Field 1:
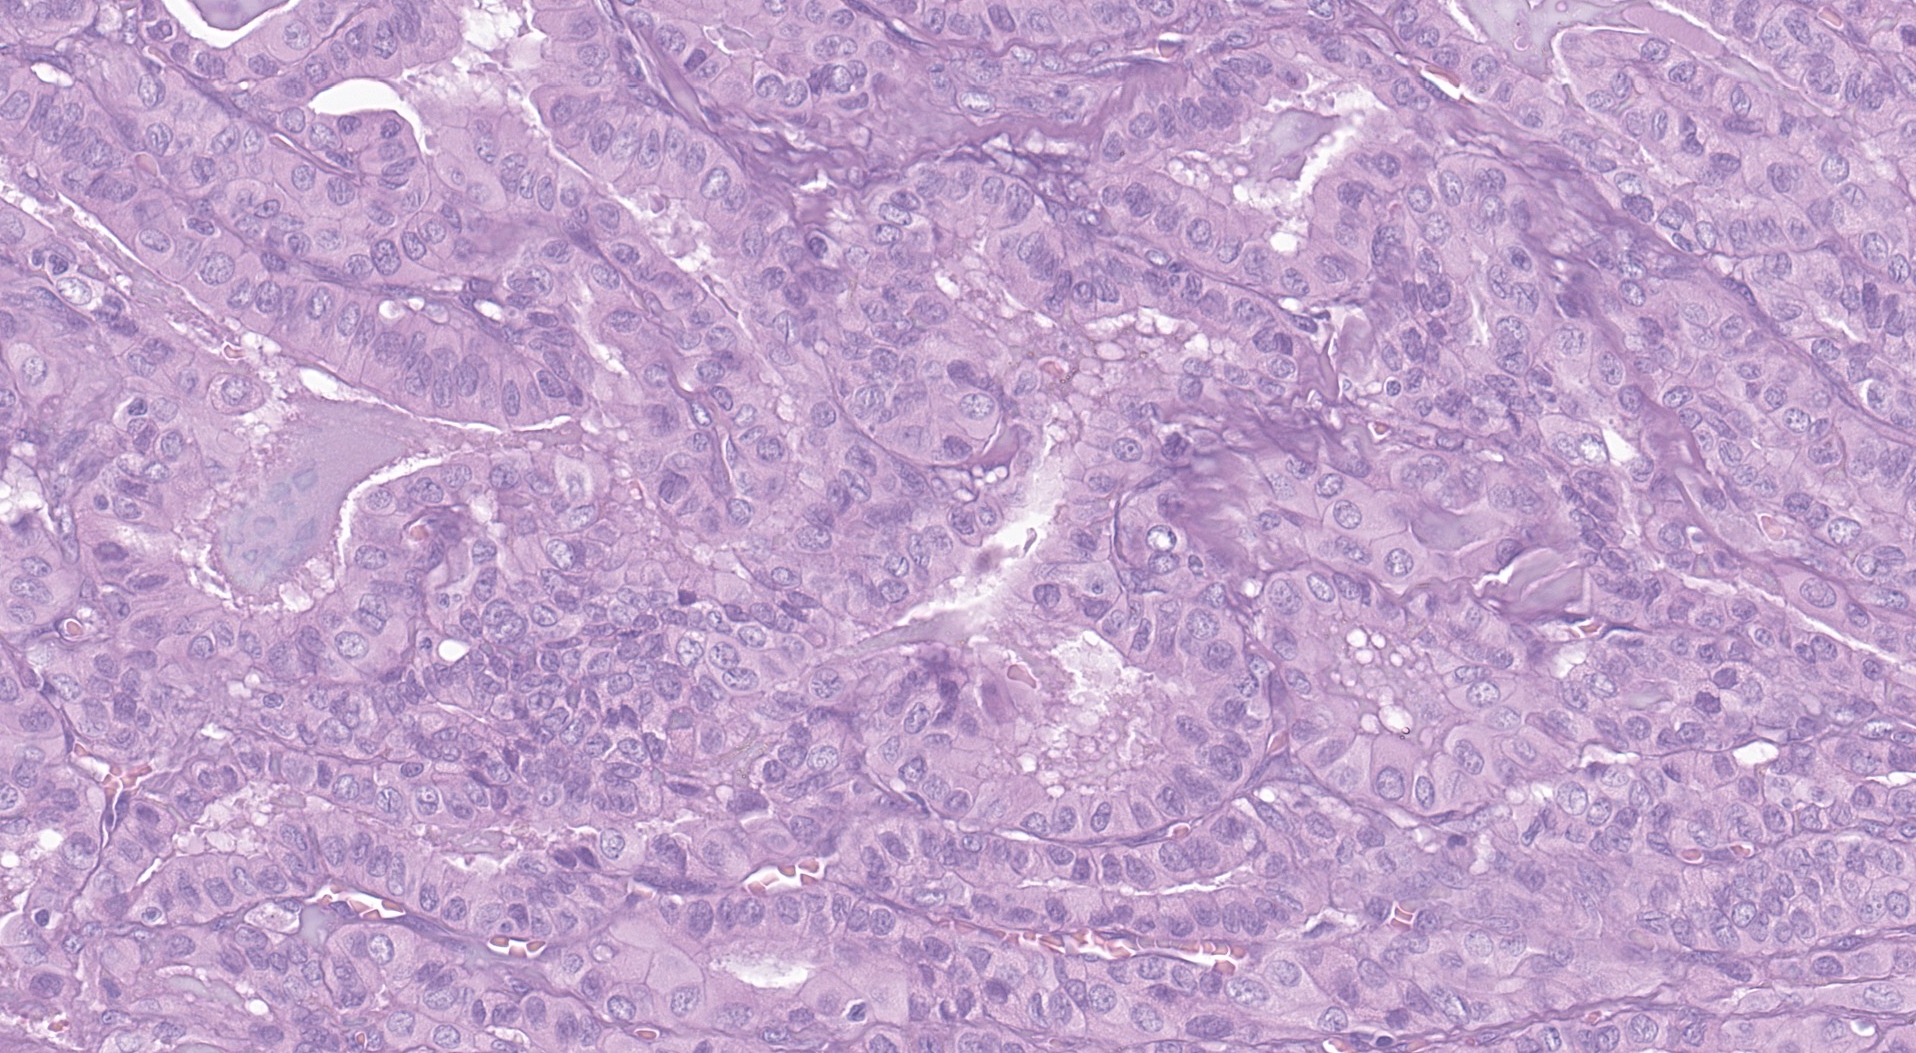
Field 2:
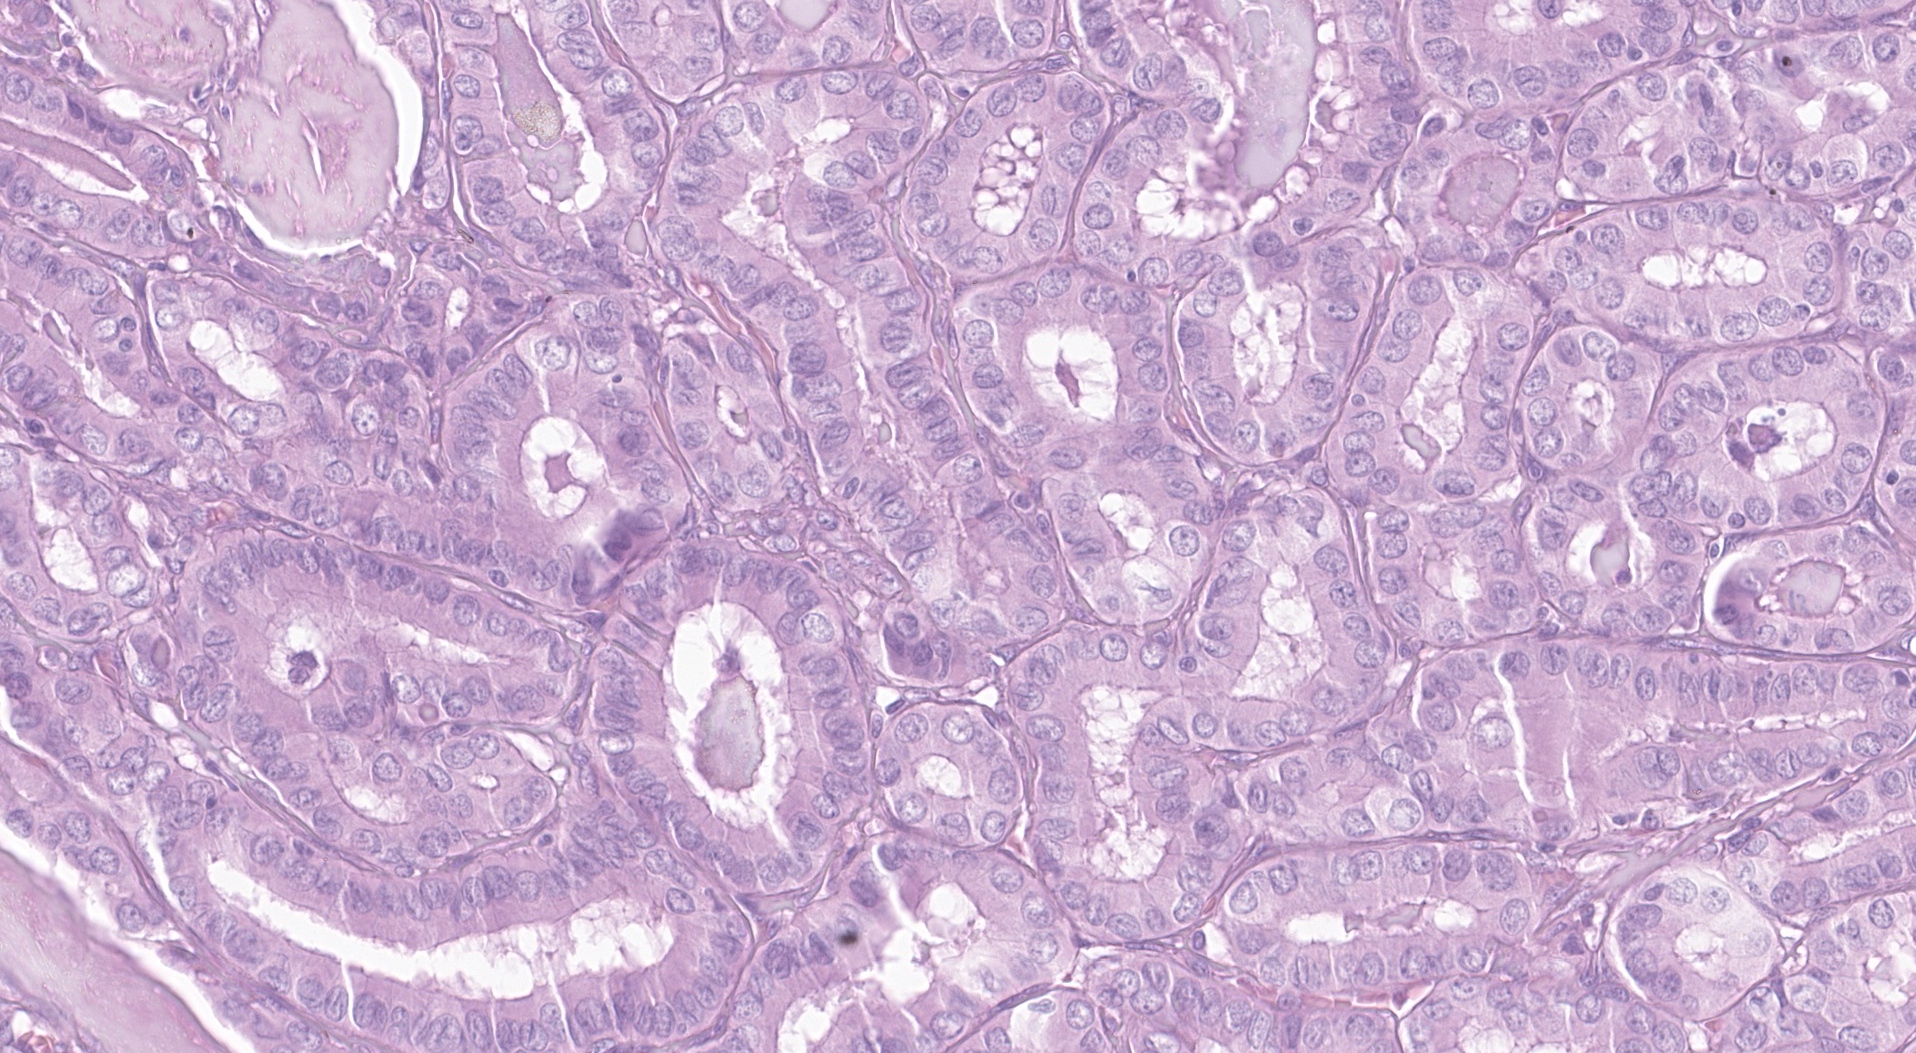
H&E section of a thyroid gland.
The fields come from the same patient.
The tissue shows features of papillary thyroid carcinoma.